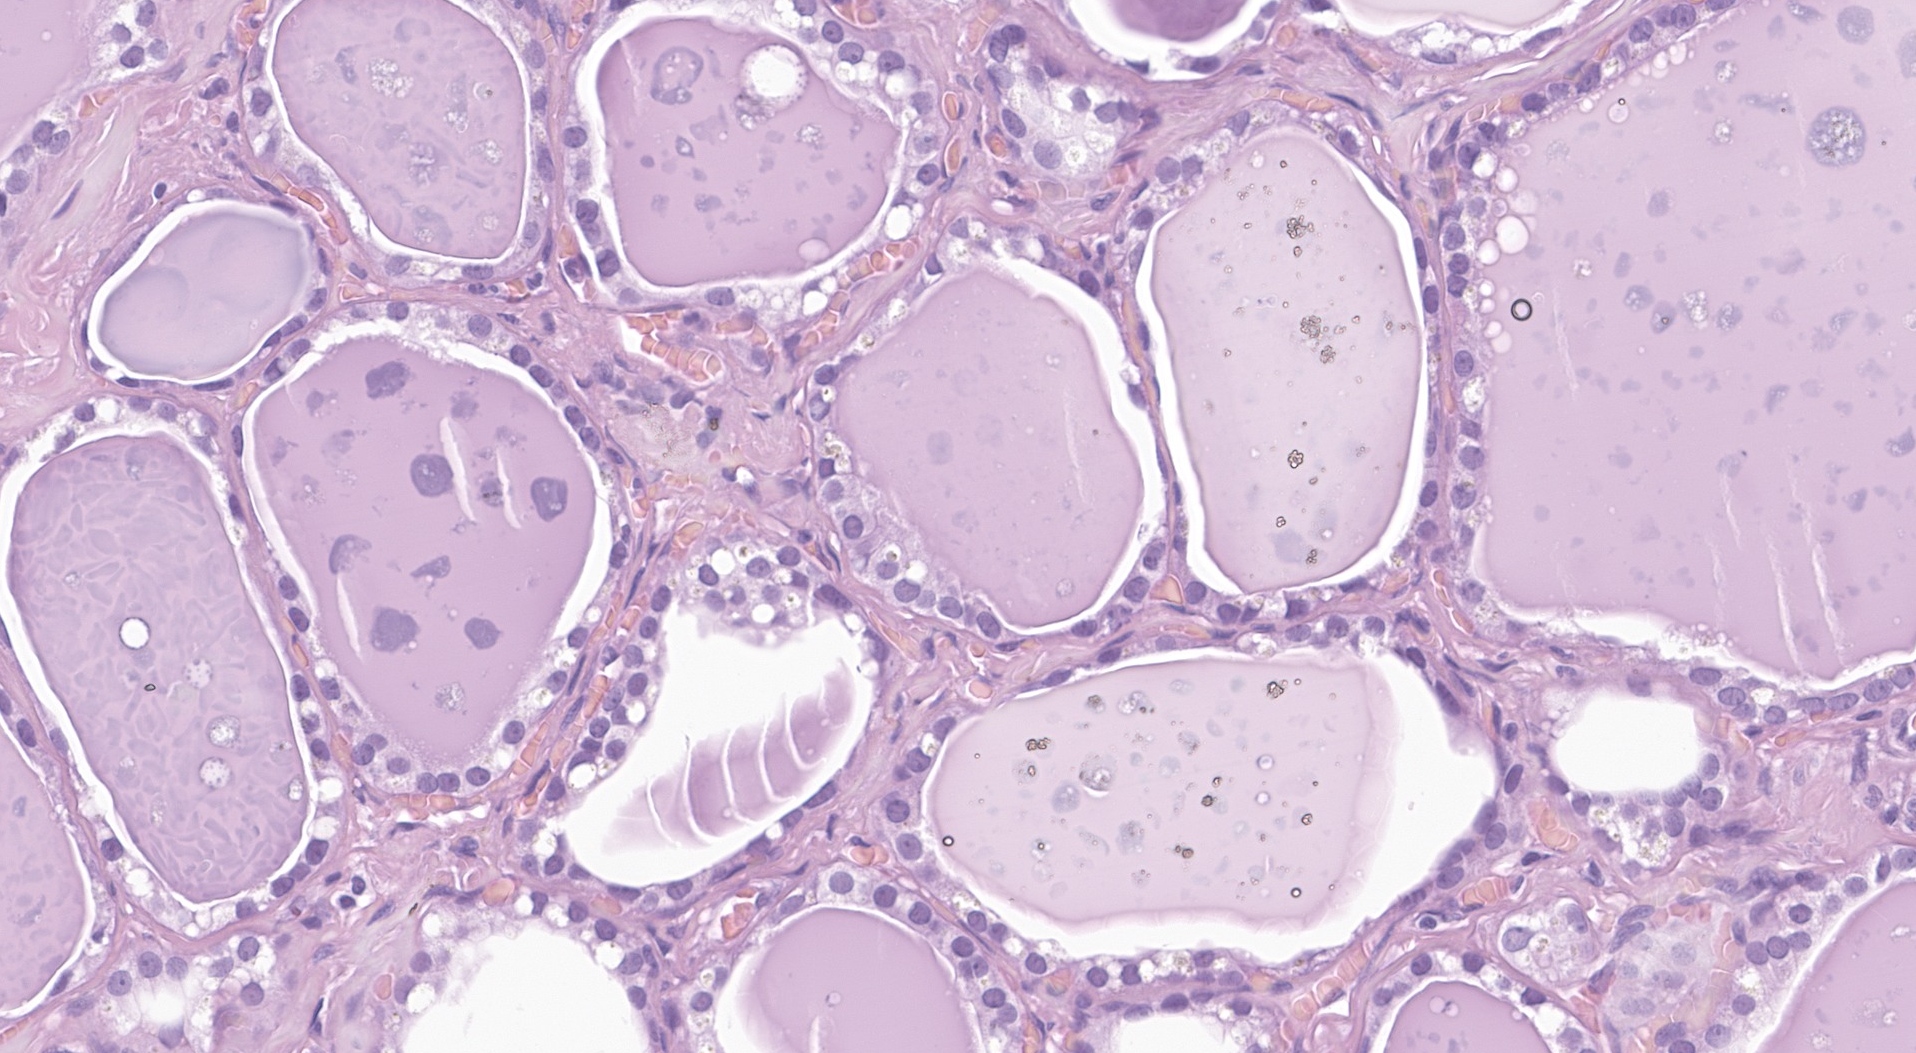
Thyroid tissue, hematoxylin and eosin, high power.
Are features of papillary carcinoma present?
No. This thyroid tissue does not look like papillary carcinoma.